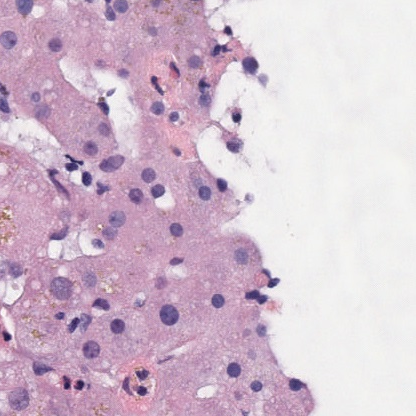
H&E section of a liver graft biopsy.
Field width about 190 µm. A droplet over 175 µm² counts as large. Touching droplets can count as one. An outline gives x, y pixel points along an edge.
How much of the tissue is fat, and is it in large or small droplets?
About 0.7%.
Only small droplets, 12 in all.